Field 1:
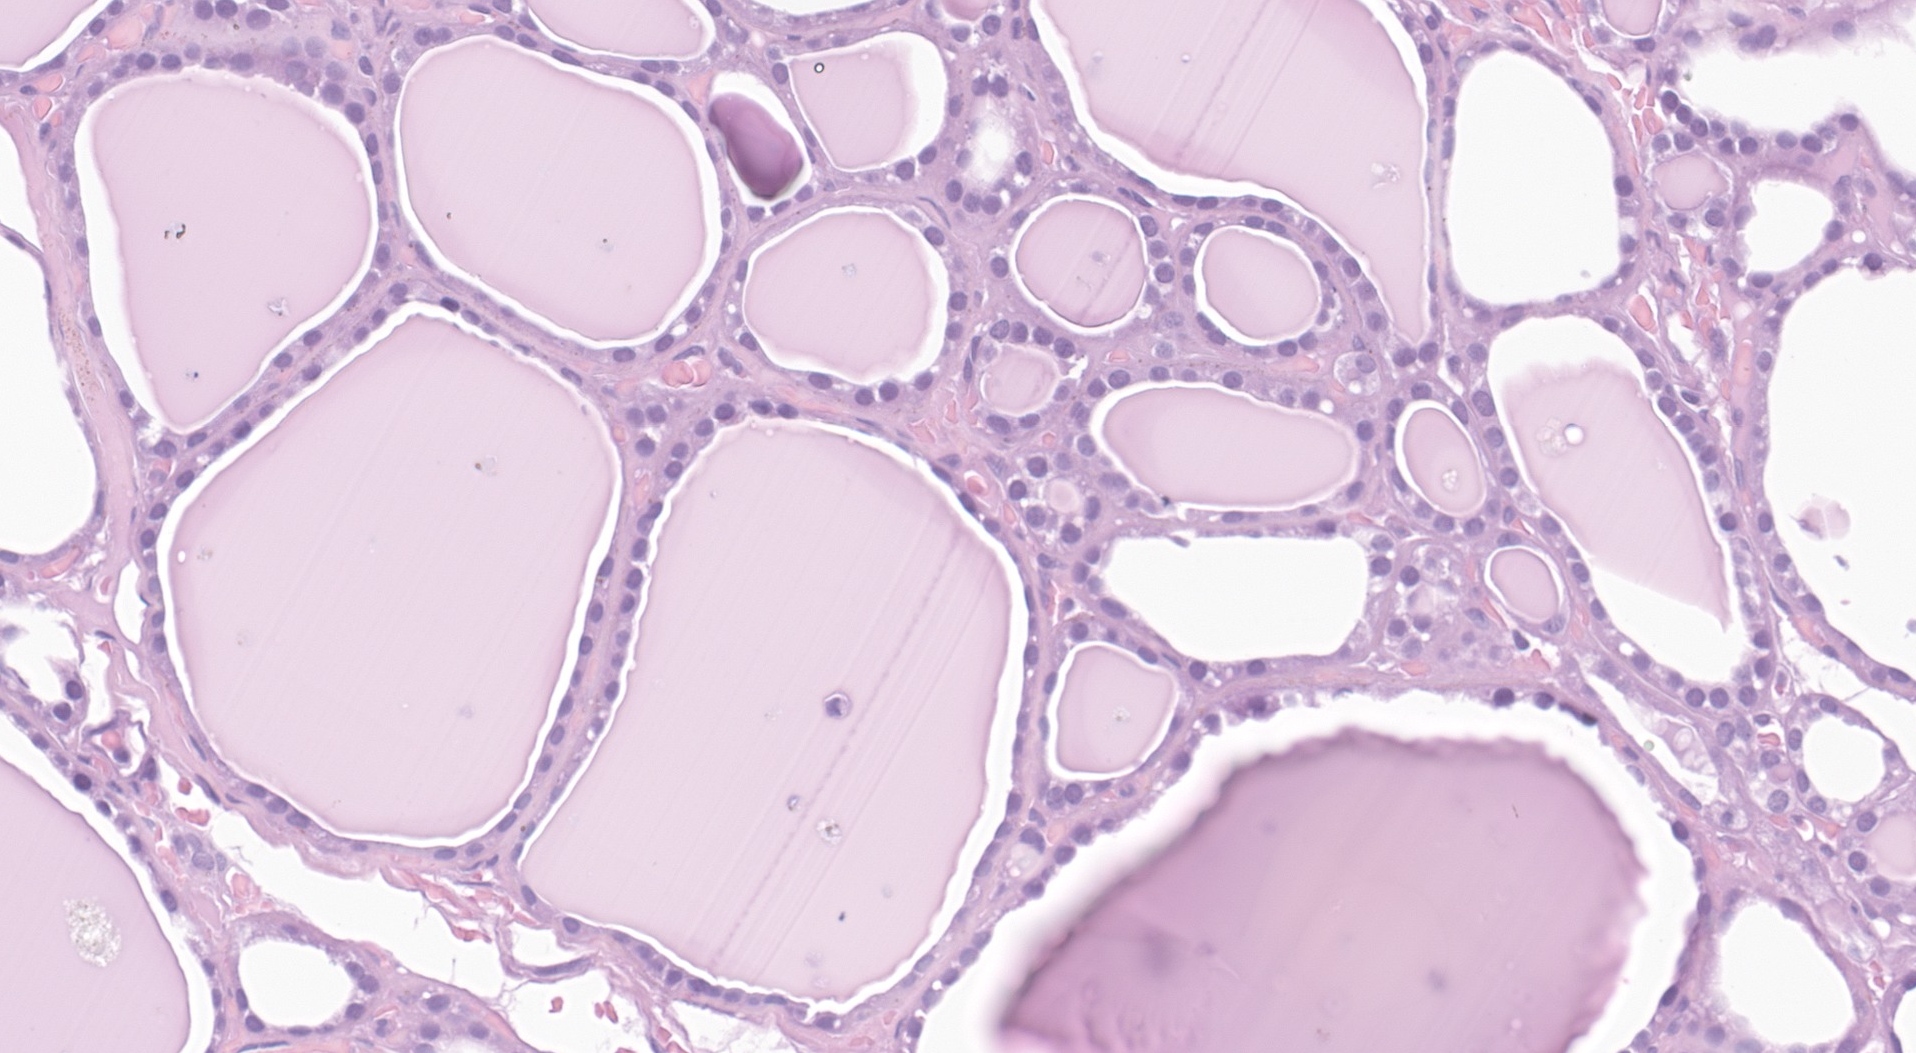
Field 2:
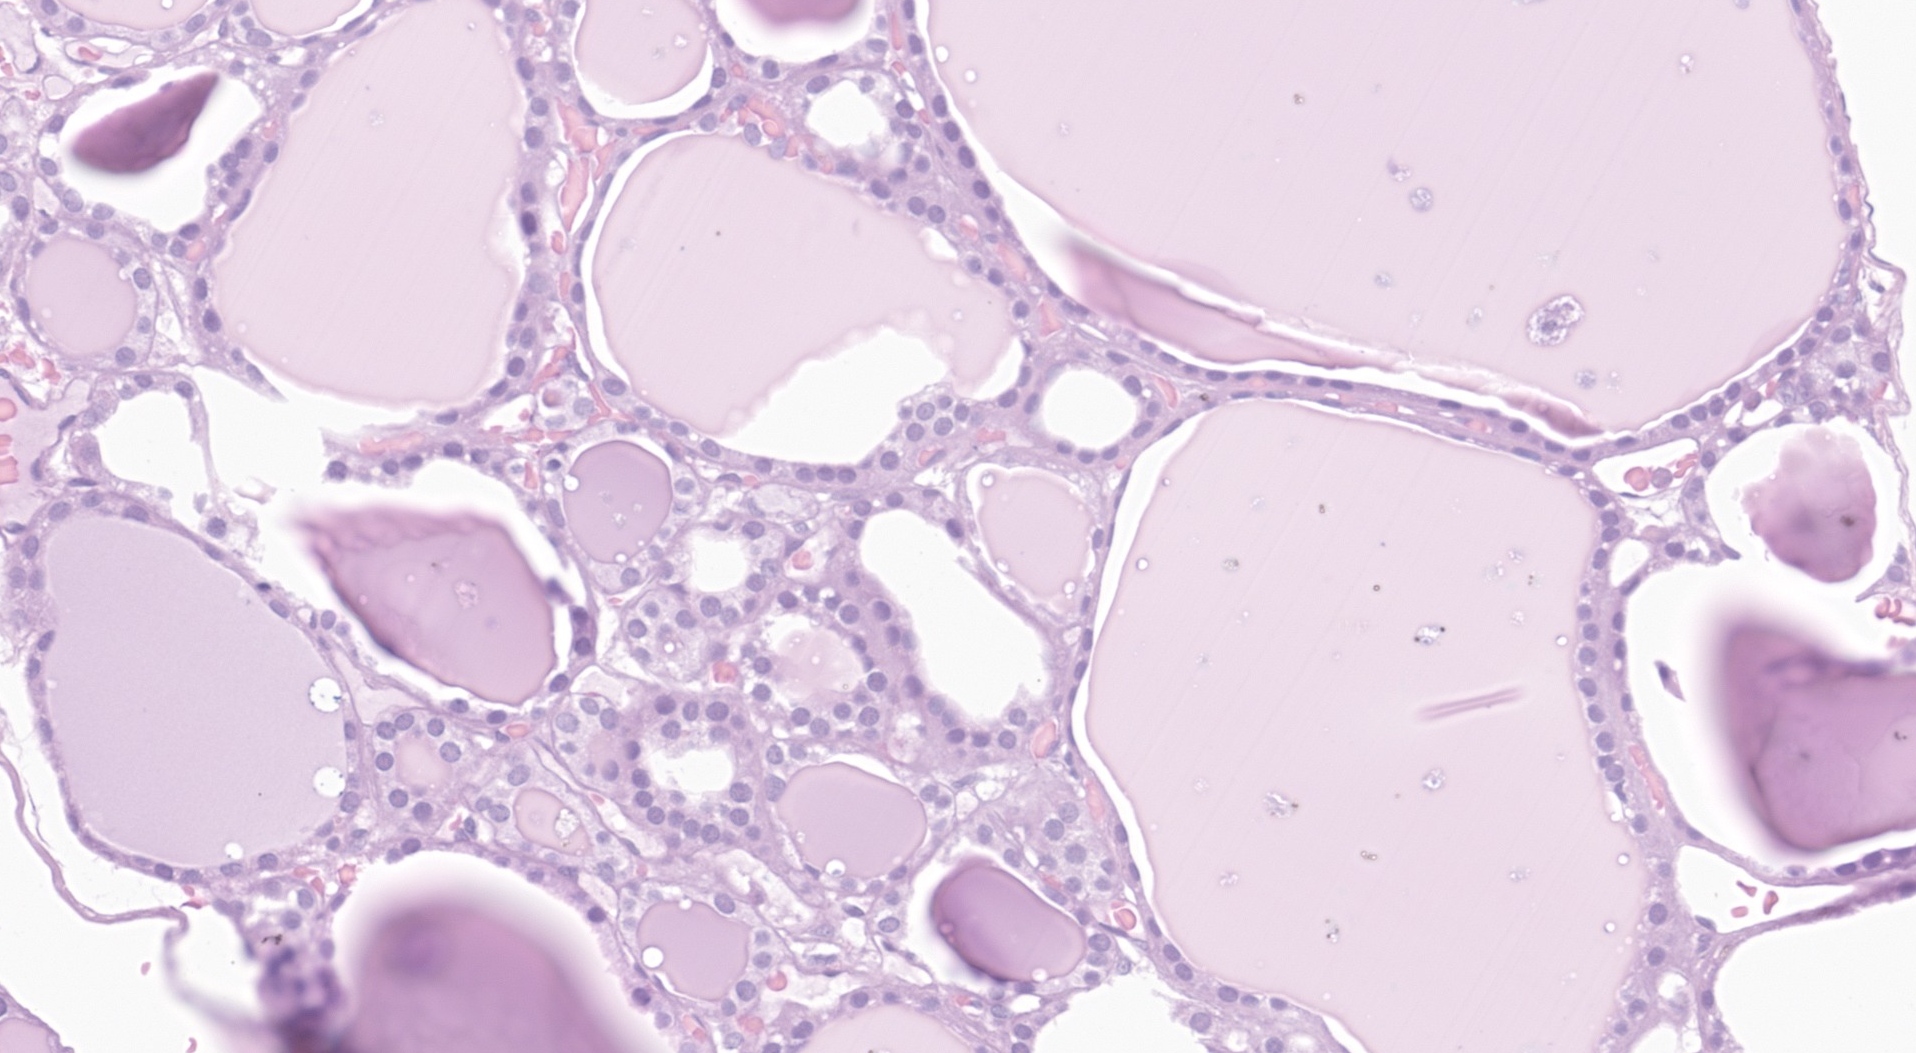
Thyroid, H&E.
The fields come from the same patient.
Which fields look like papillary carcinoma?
None of them.